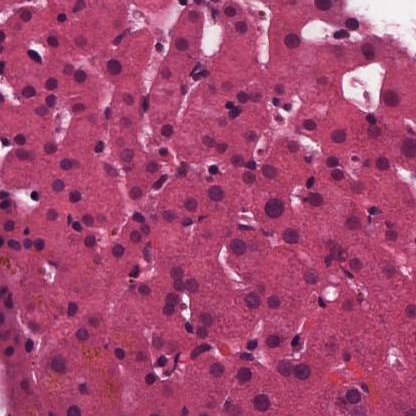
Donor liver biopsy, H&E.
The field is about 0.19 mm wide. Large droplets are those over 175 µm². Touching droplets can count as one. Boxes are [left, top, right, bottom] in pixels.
Fat droplets take up under 0.5% of the tissue in this field, only small droplets, 3 in all.